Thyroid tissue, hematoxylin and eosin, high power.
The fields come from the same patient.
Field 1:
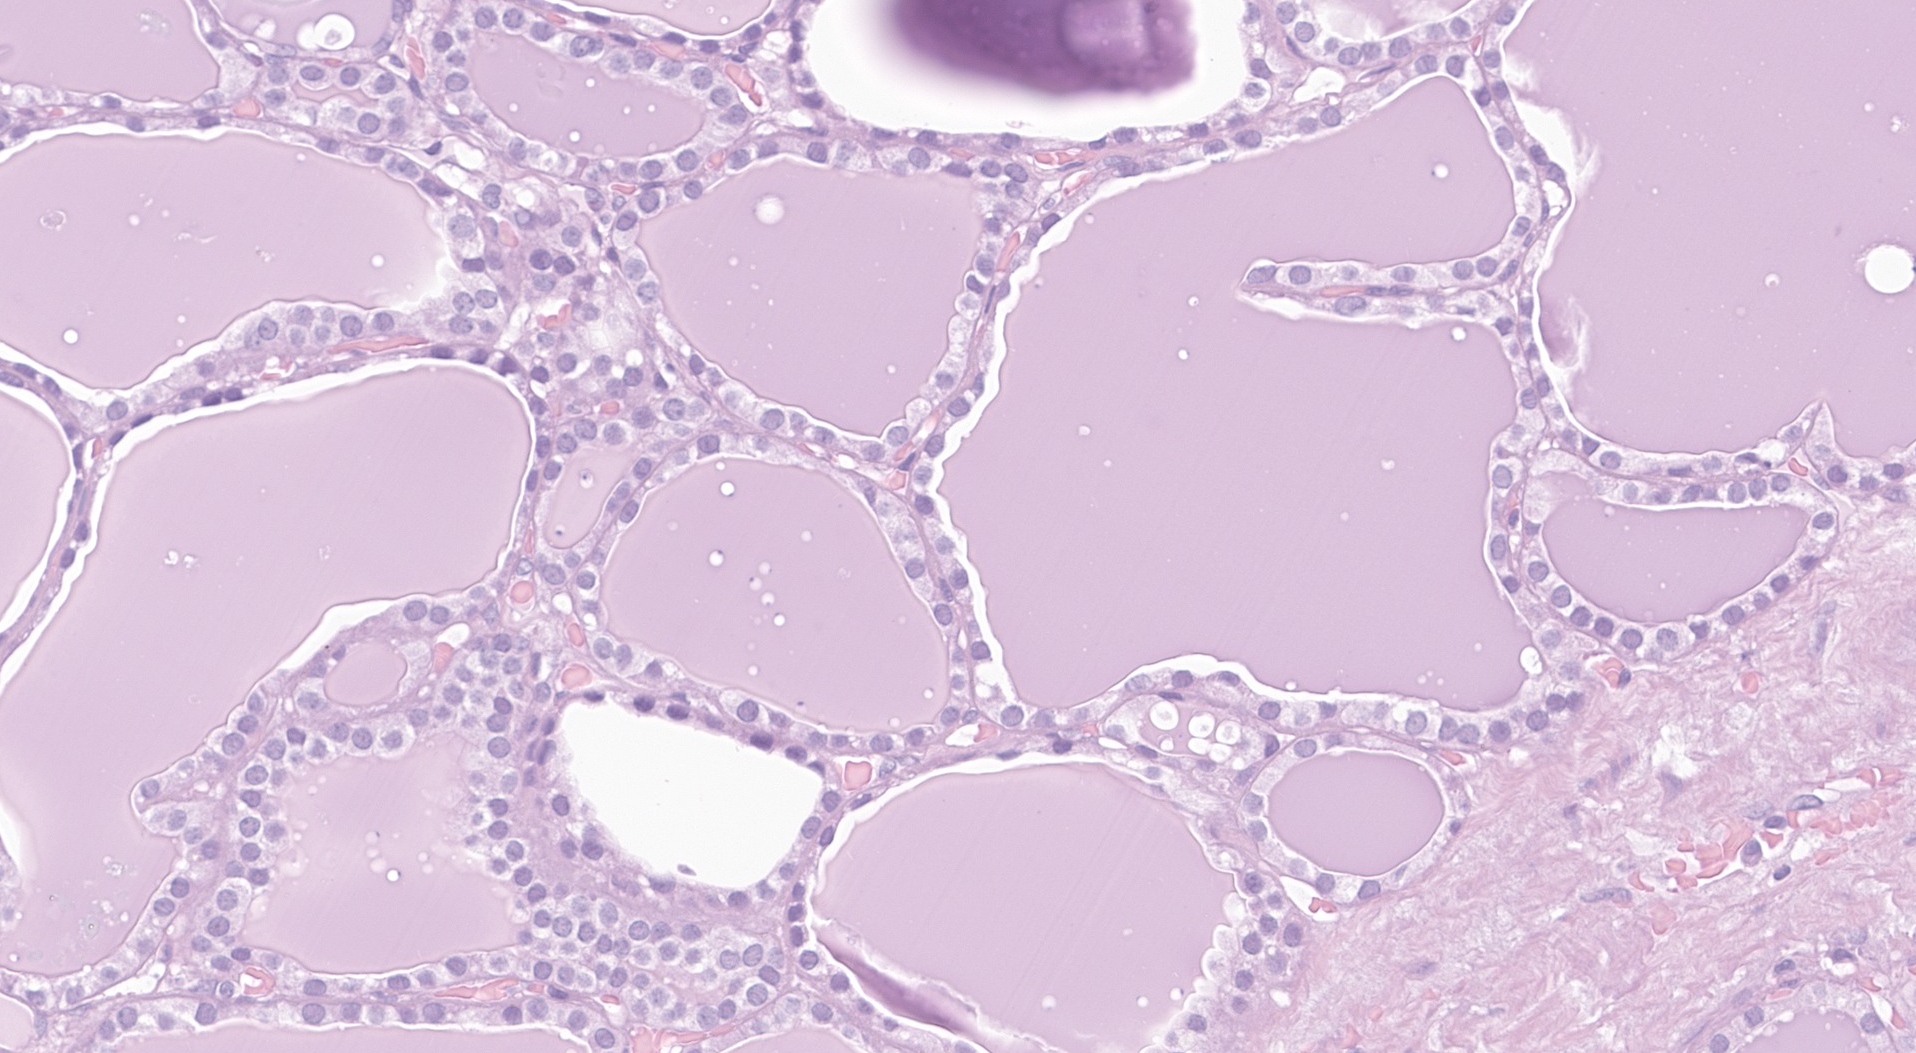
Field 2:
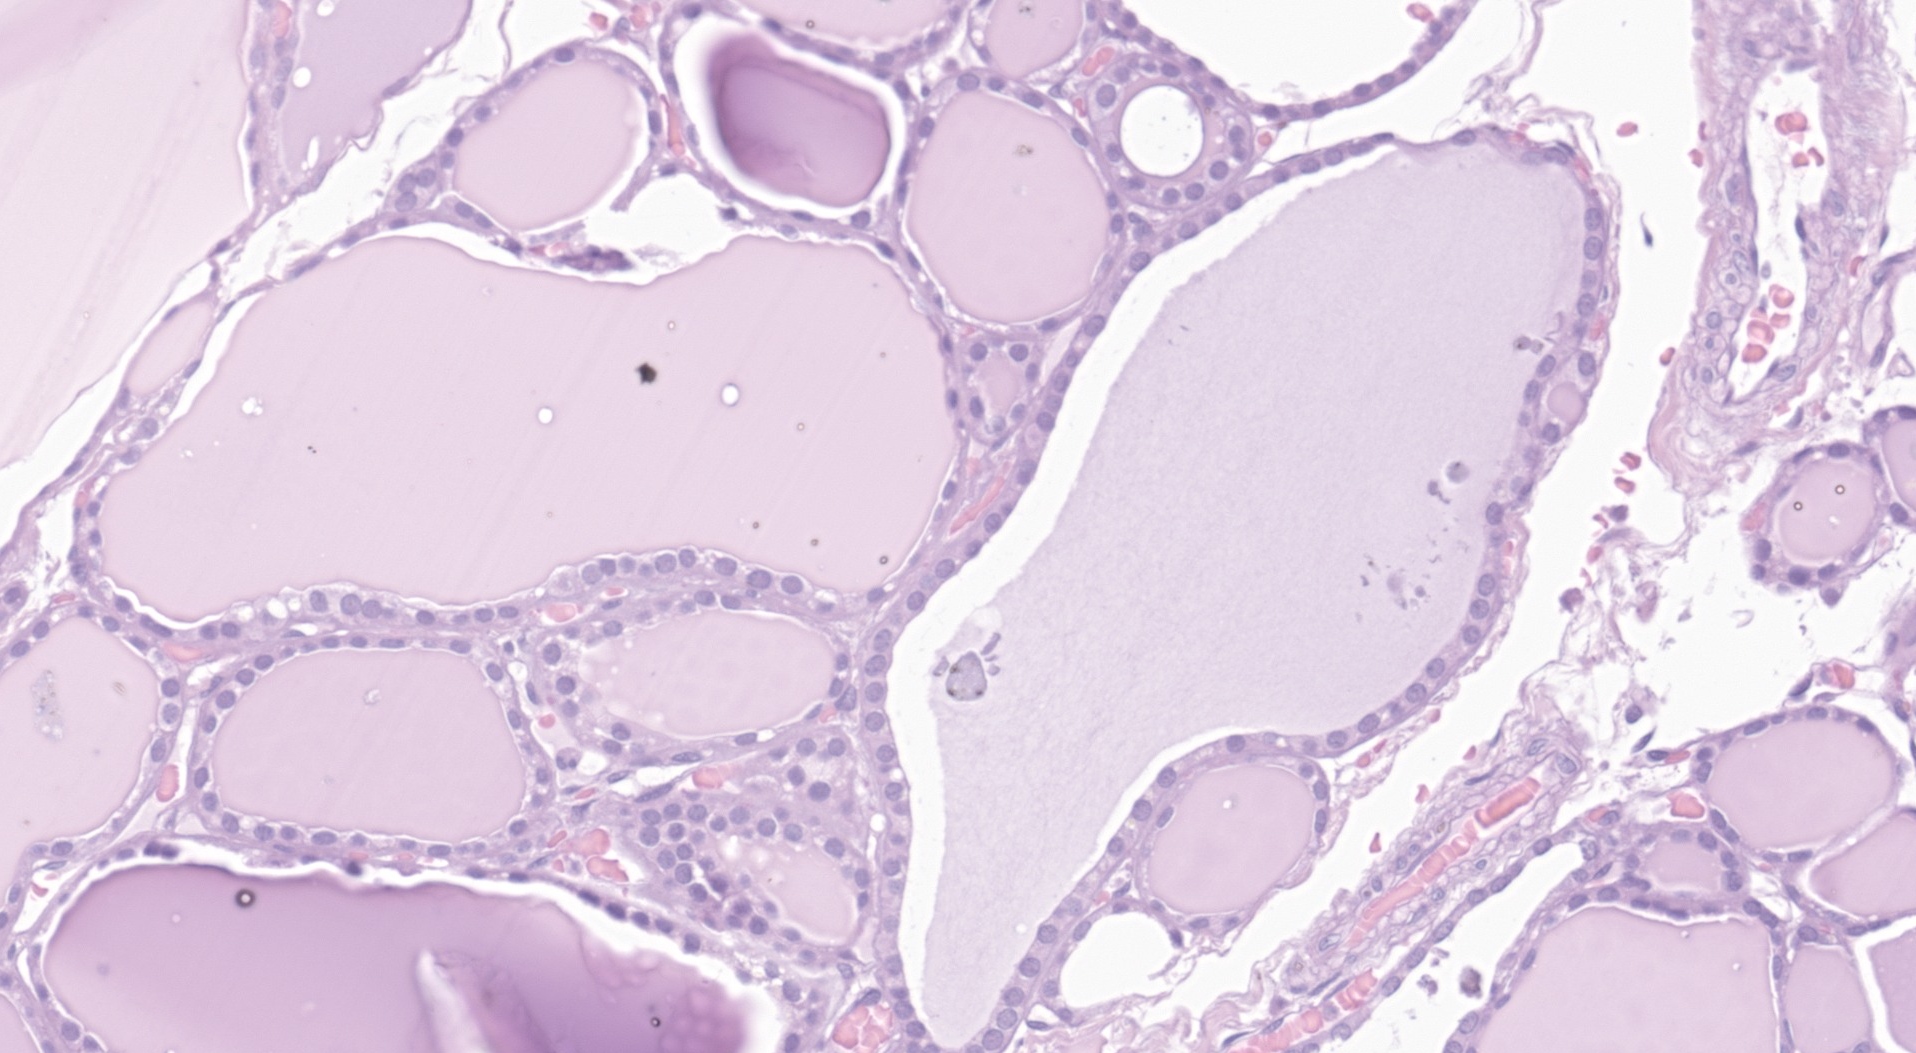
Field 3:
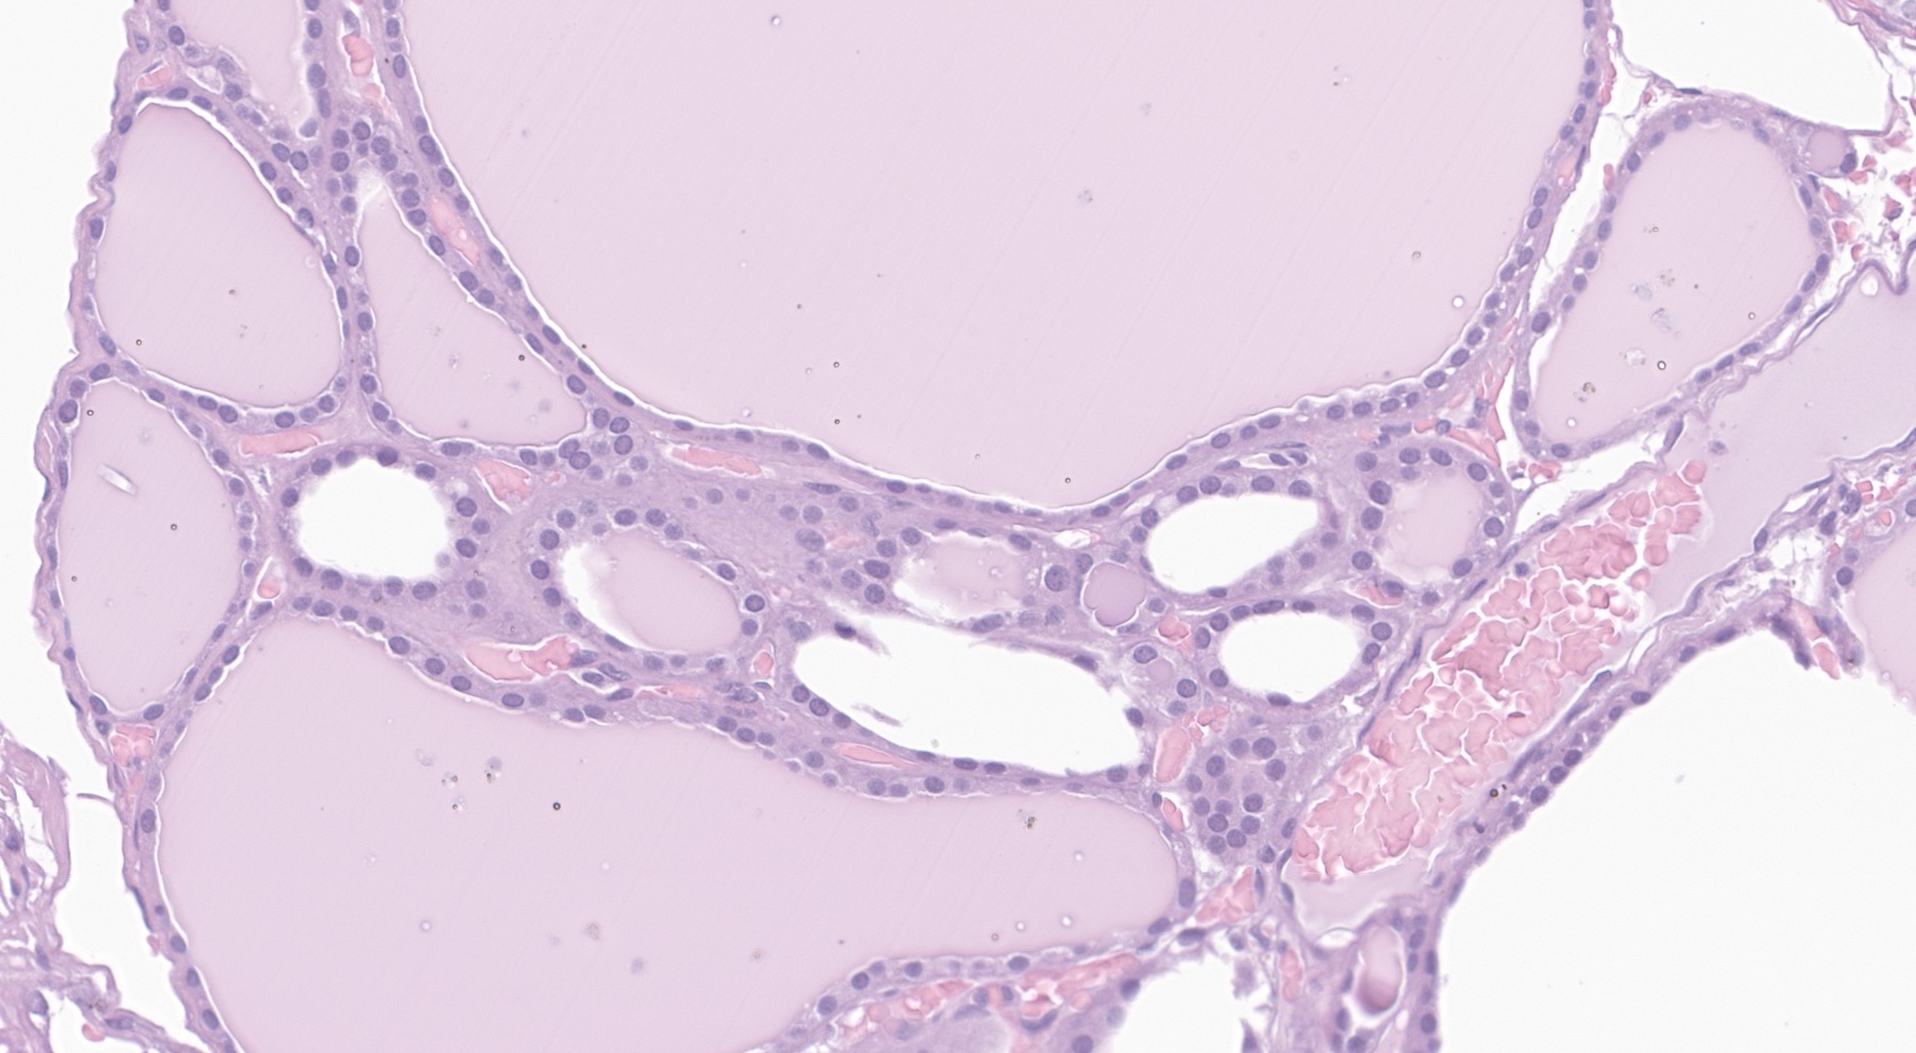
Field 1: no sign of papillary carcinoma.
Field 2: no sign of papillary carcinoma.
Field 3: no sign of papillary carcinoma.